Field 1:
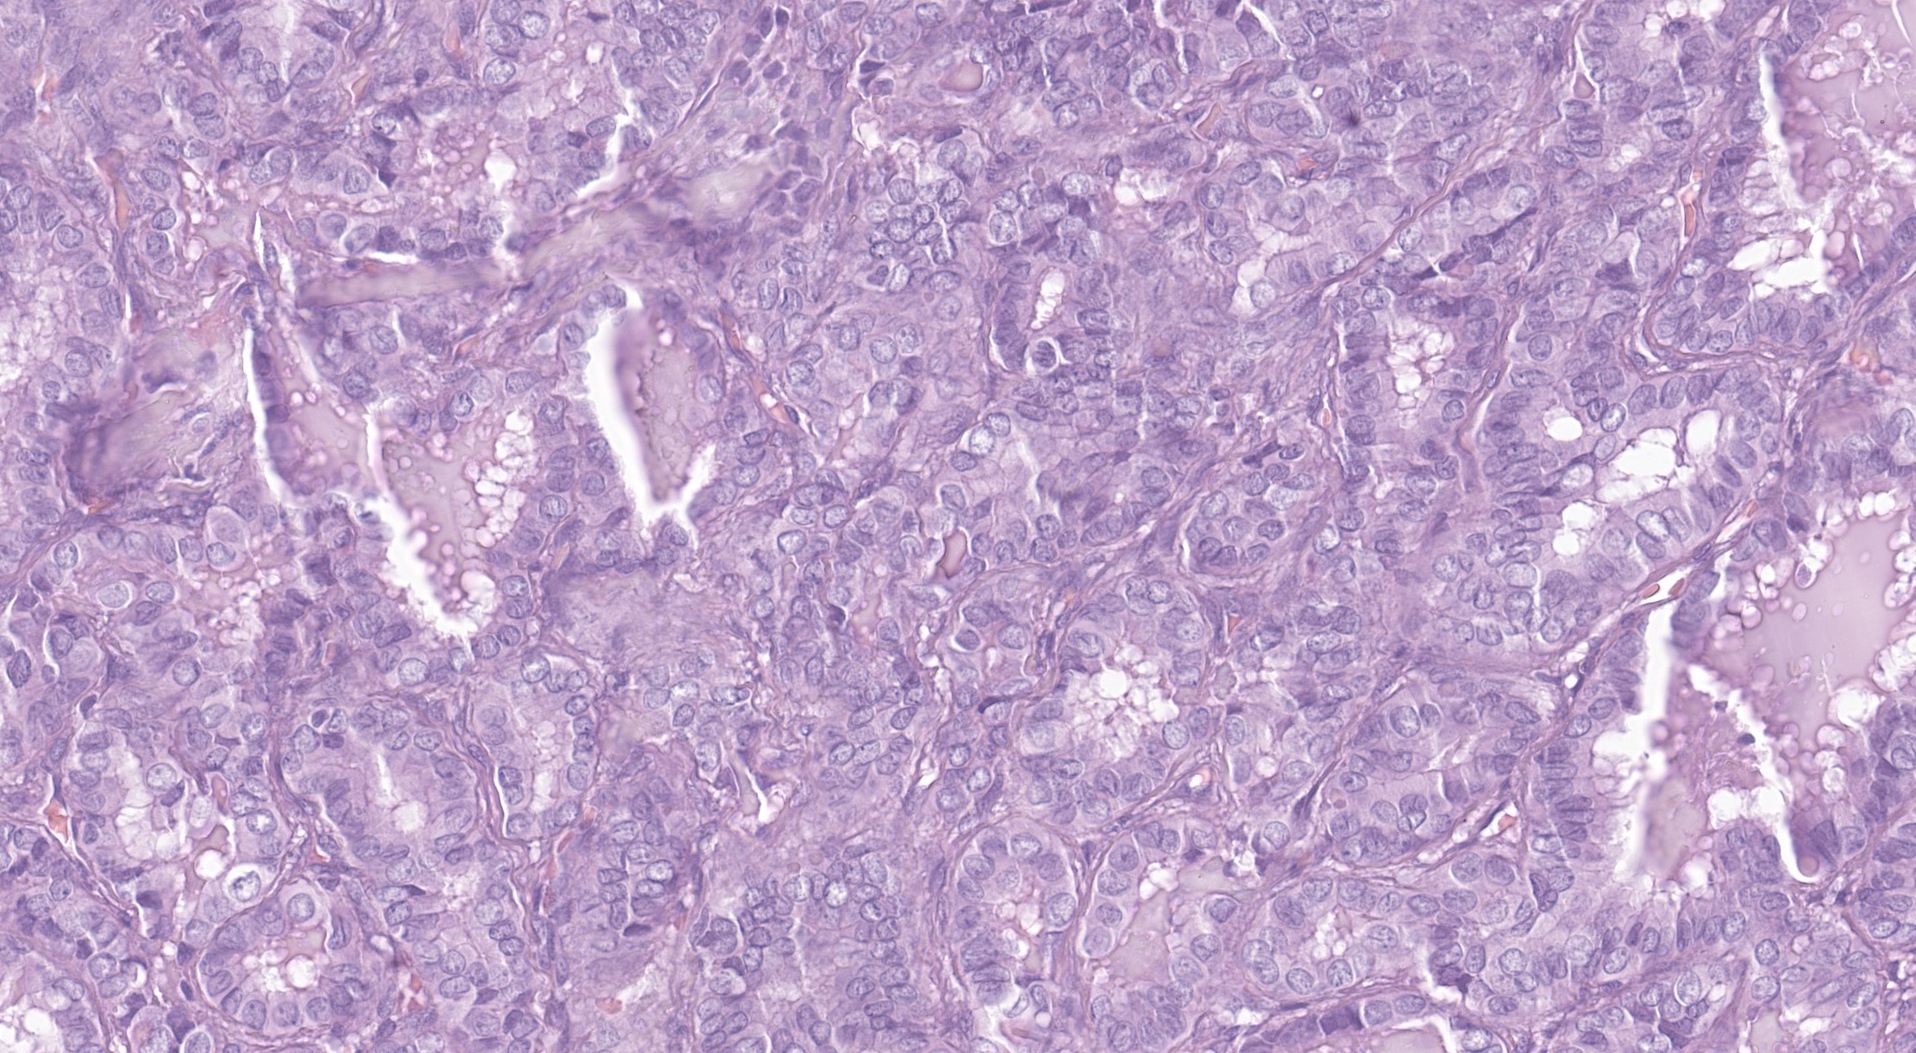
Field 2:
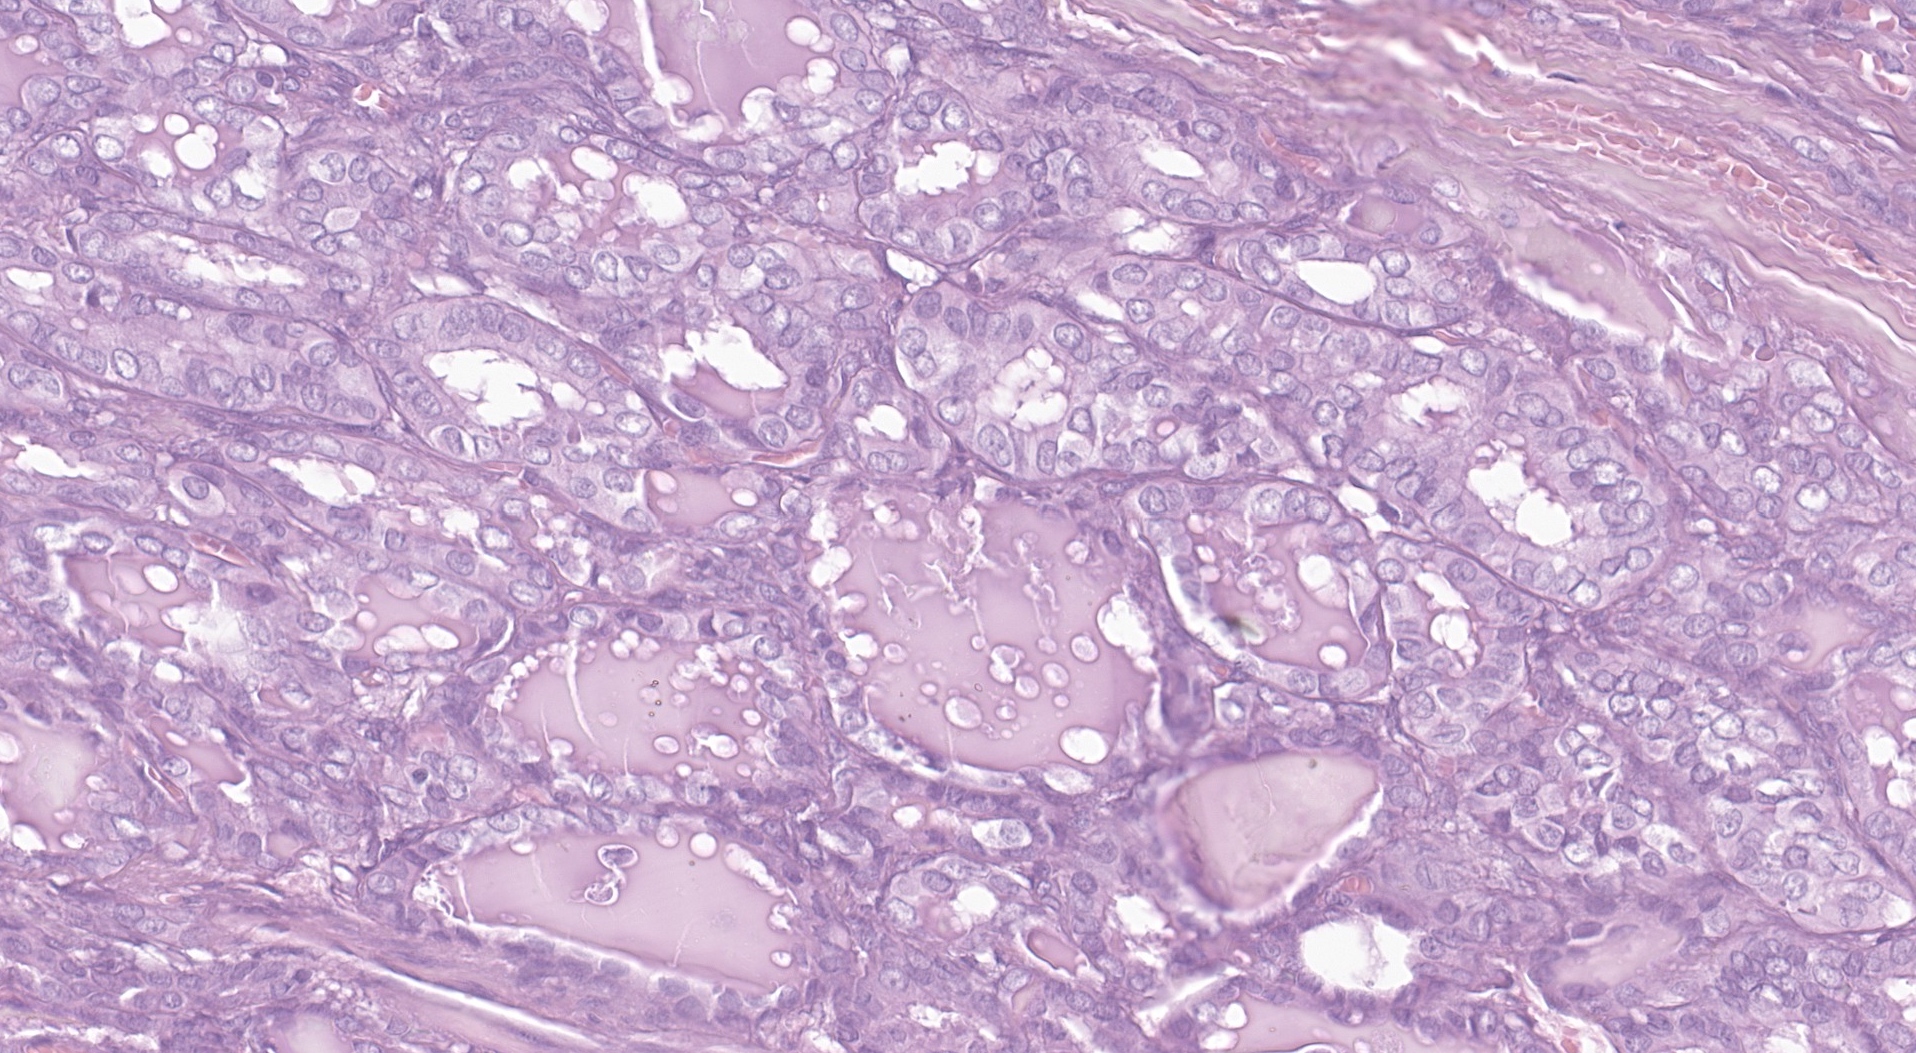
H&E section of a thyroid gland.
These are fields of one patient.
Findings: consistent with papillary carcinoma.